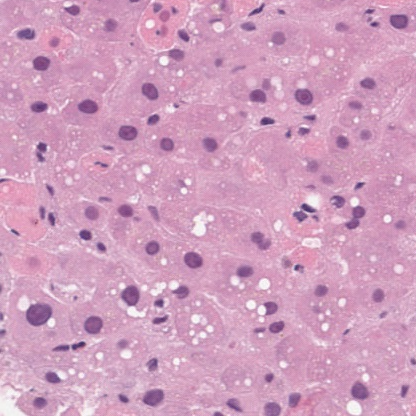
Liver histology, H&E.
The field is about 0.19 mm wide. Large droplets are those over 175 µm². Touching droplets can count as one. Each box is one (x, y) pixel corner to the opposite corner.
Fat droplets take up about 2.8% of the tissue in this field, only small droplets, about 125 in all.